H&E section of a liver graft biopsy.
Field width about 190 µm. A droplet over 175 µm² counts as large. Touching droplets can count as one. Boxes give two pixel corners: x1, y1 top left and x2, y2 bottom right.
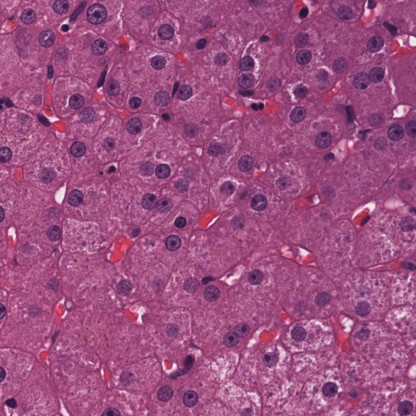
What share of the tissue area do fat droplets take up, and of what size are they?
No steatosis in this field.